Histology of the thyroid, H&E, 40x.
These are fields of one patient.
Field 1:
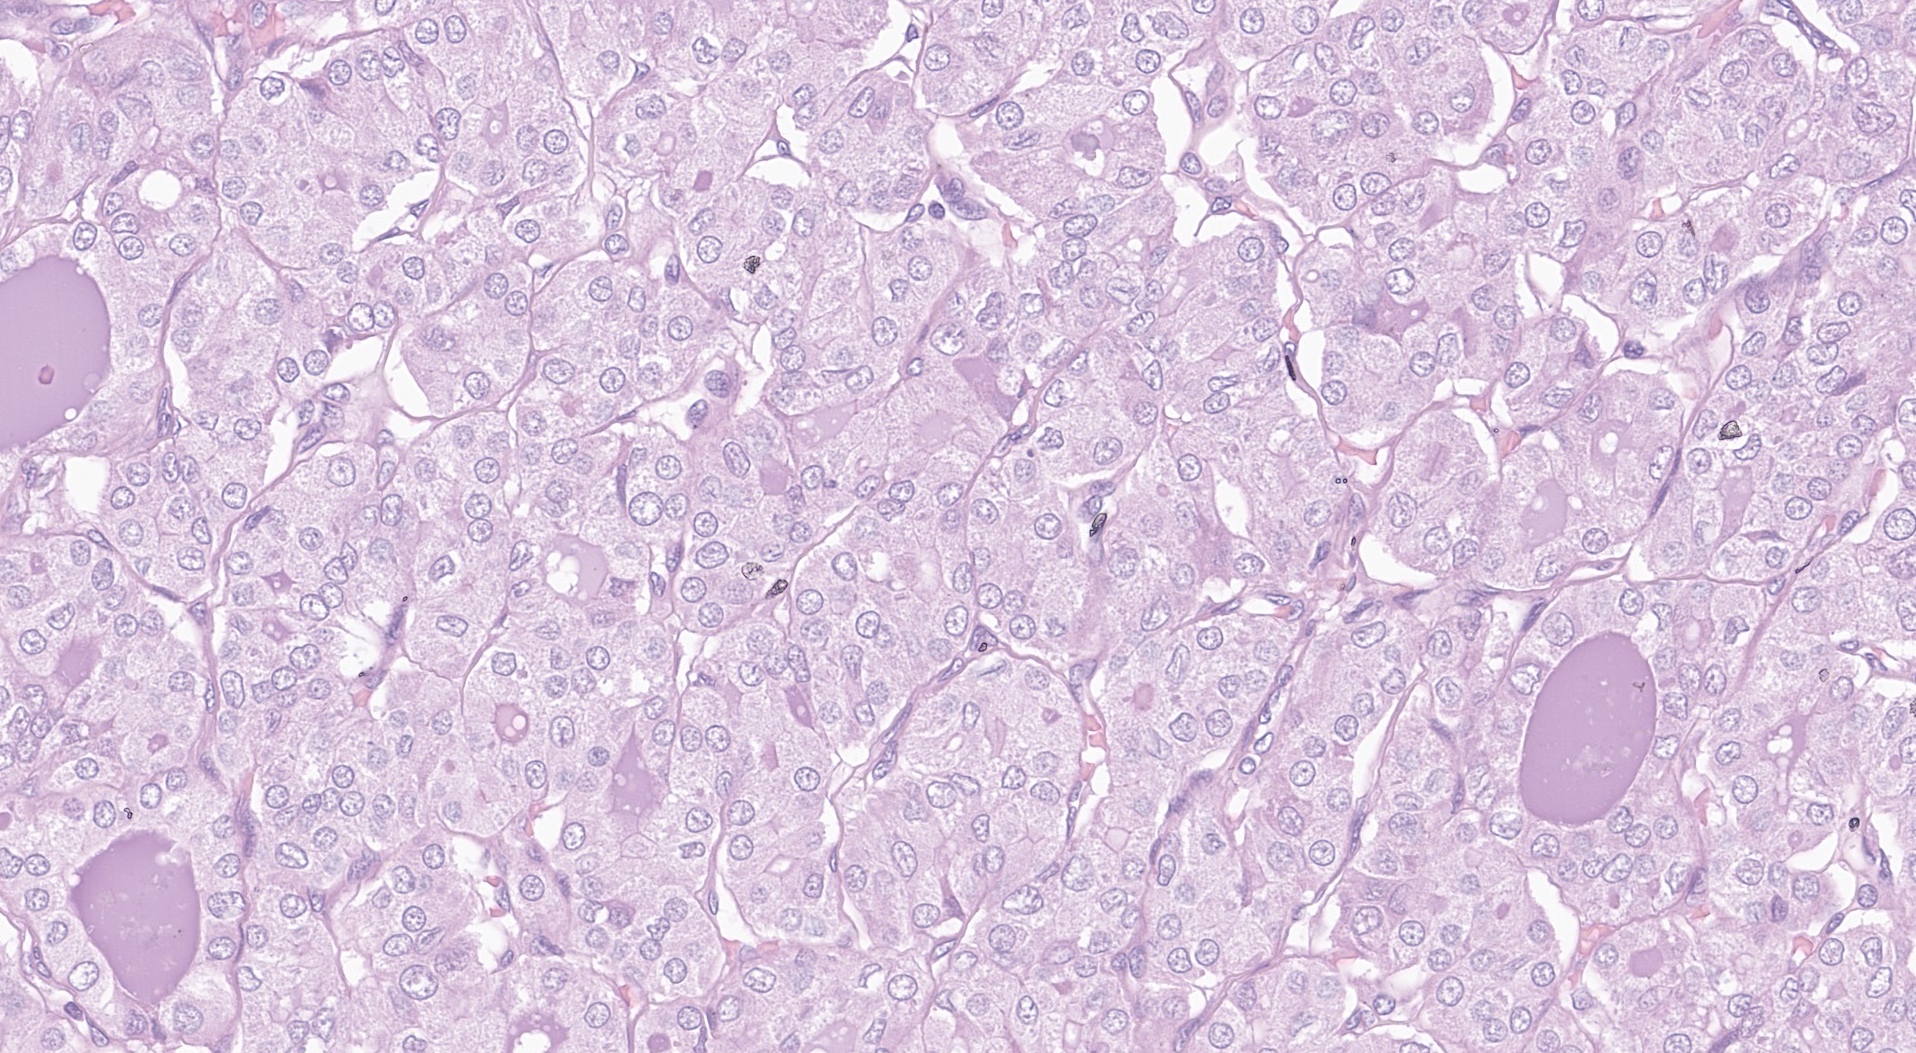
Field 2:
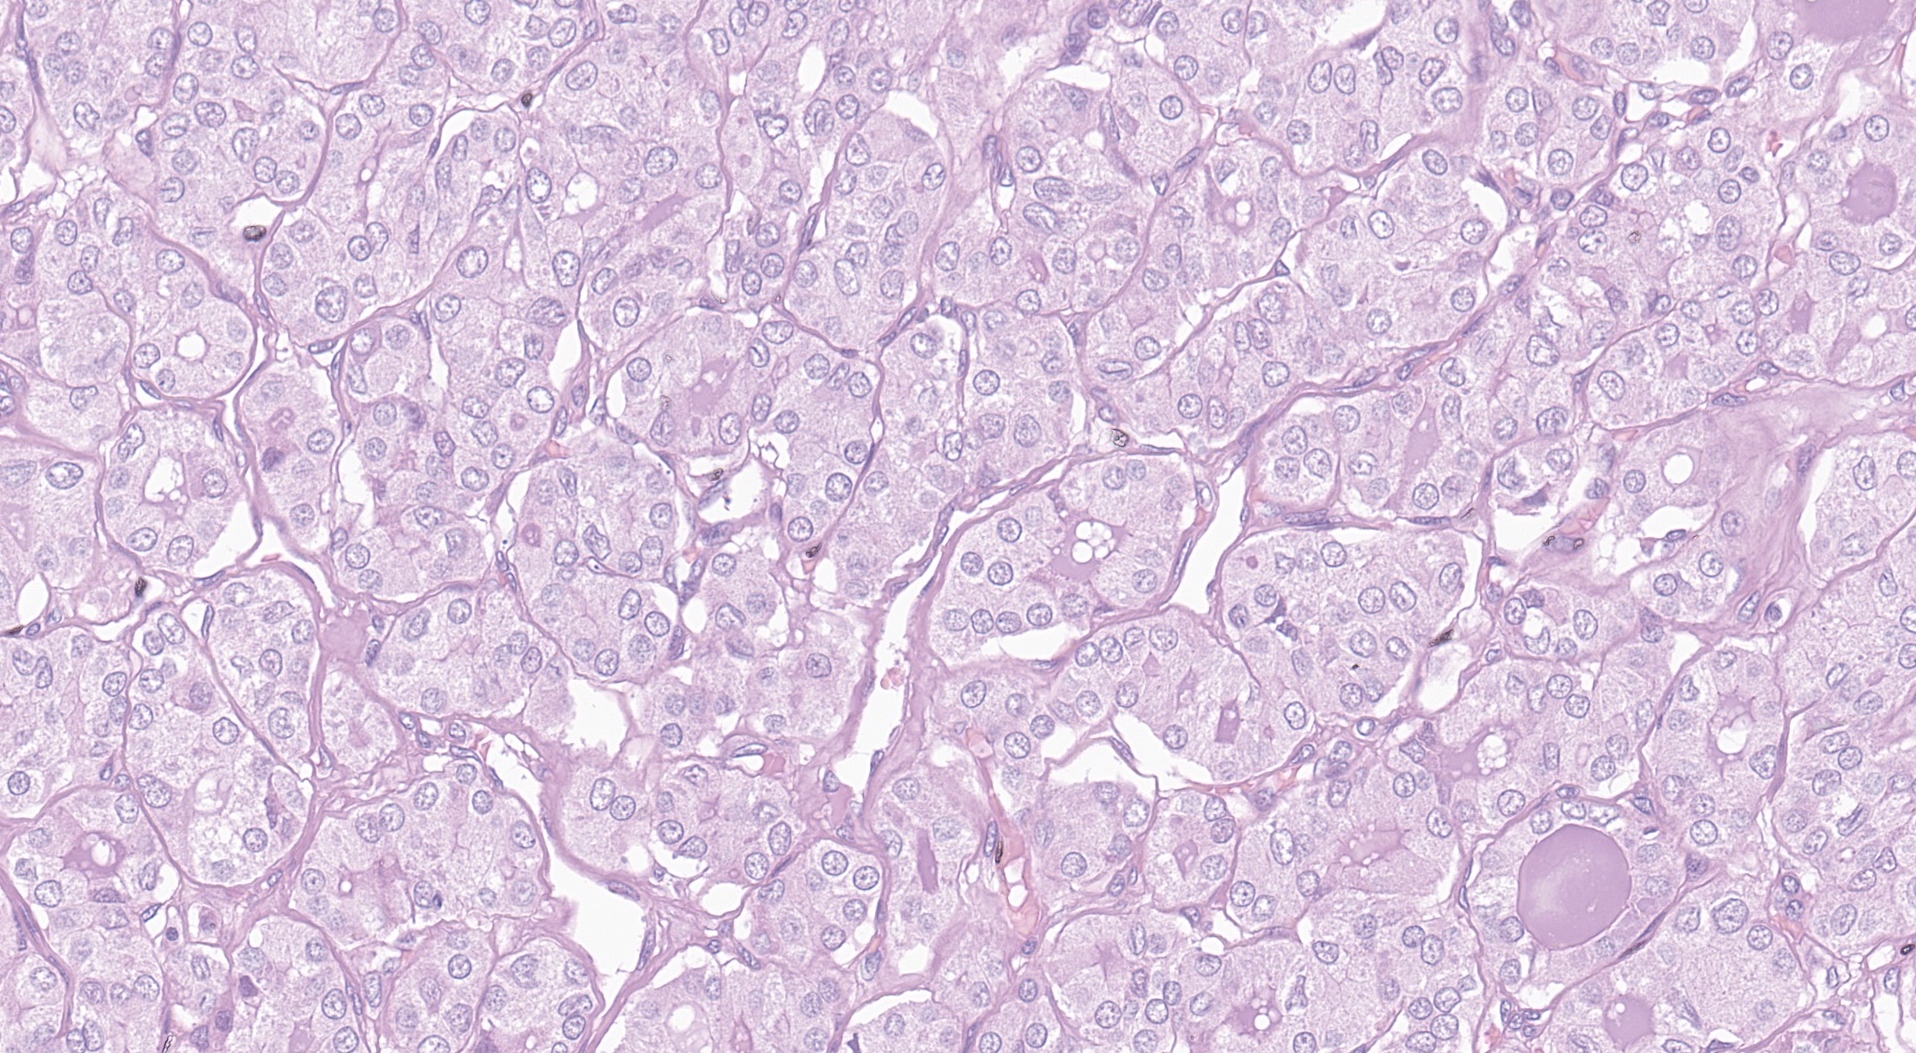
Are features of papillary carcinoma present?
Yes. The findings are consistent with papillary carcinoma of the thyroid.